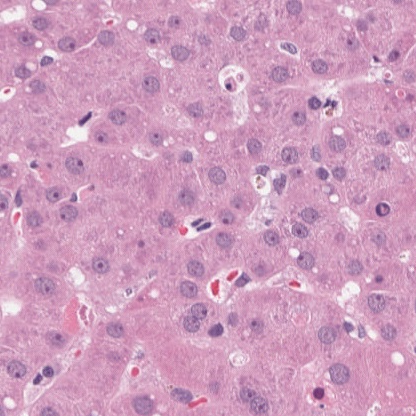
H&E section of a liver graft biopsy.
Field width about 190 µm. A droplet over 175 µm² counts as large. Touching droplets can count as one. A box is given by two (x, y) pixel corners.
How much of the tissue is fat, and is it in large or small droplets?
About 1%.
Only small droplets, about 35 in all.